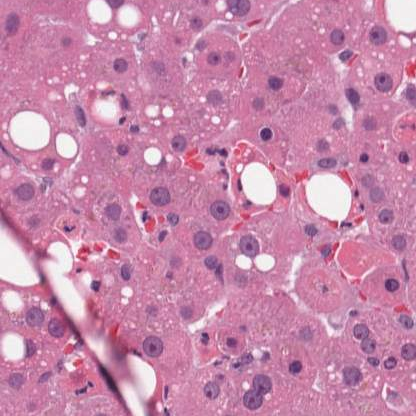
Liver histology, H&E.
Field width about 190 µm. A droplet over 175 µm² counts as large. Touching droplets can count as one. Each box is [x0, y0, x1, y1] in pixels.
Fat droplets take up about 7% of the tissue in this field, a mix of large and small droplets: 5 large fat droplets (about 4% of the tissue) and about 40 small fat droplets.
The large fat droplets:
[0, 230, 38, 287]
[7, 111, 50, 147]
[241, 164, 276, 200]
[307, 172, 350, 218]
[383, 0, 415, 31]